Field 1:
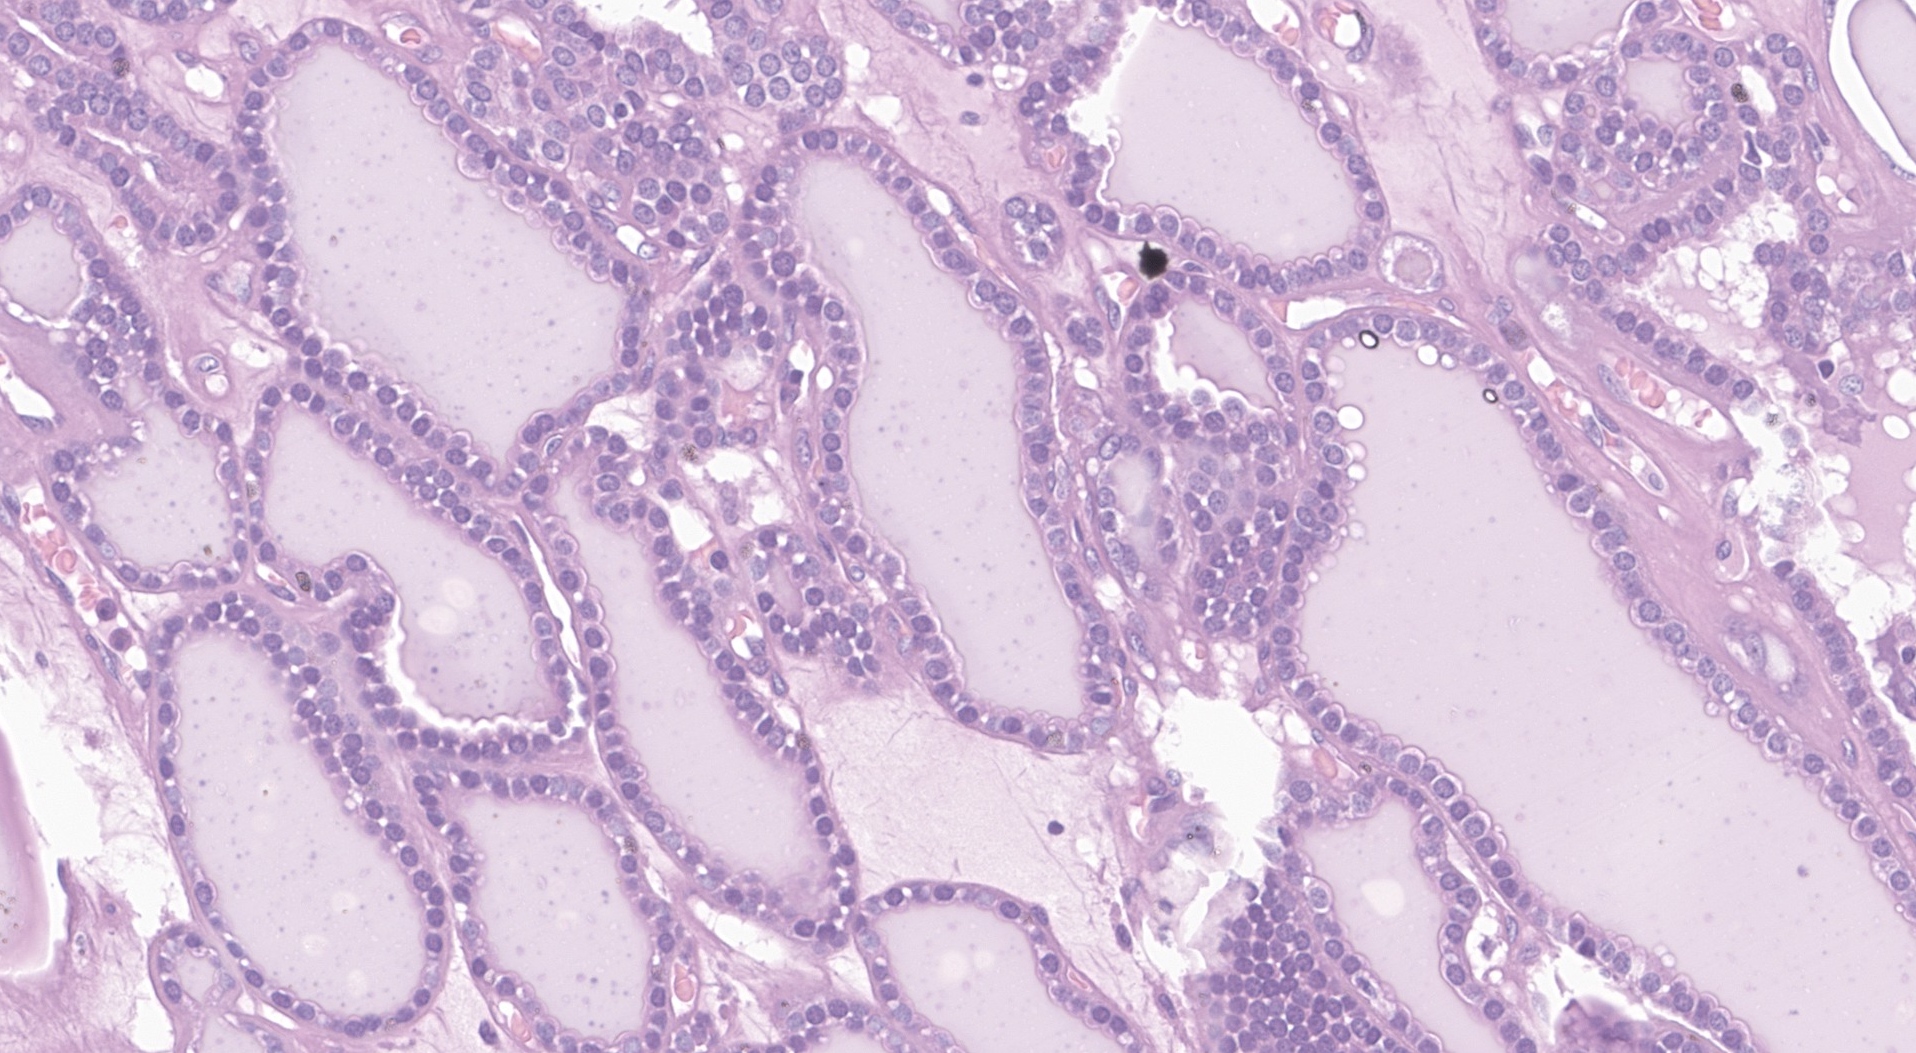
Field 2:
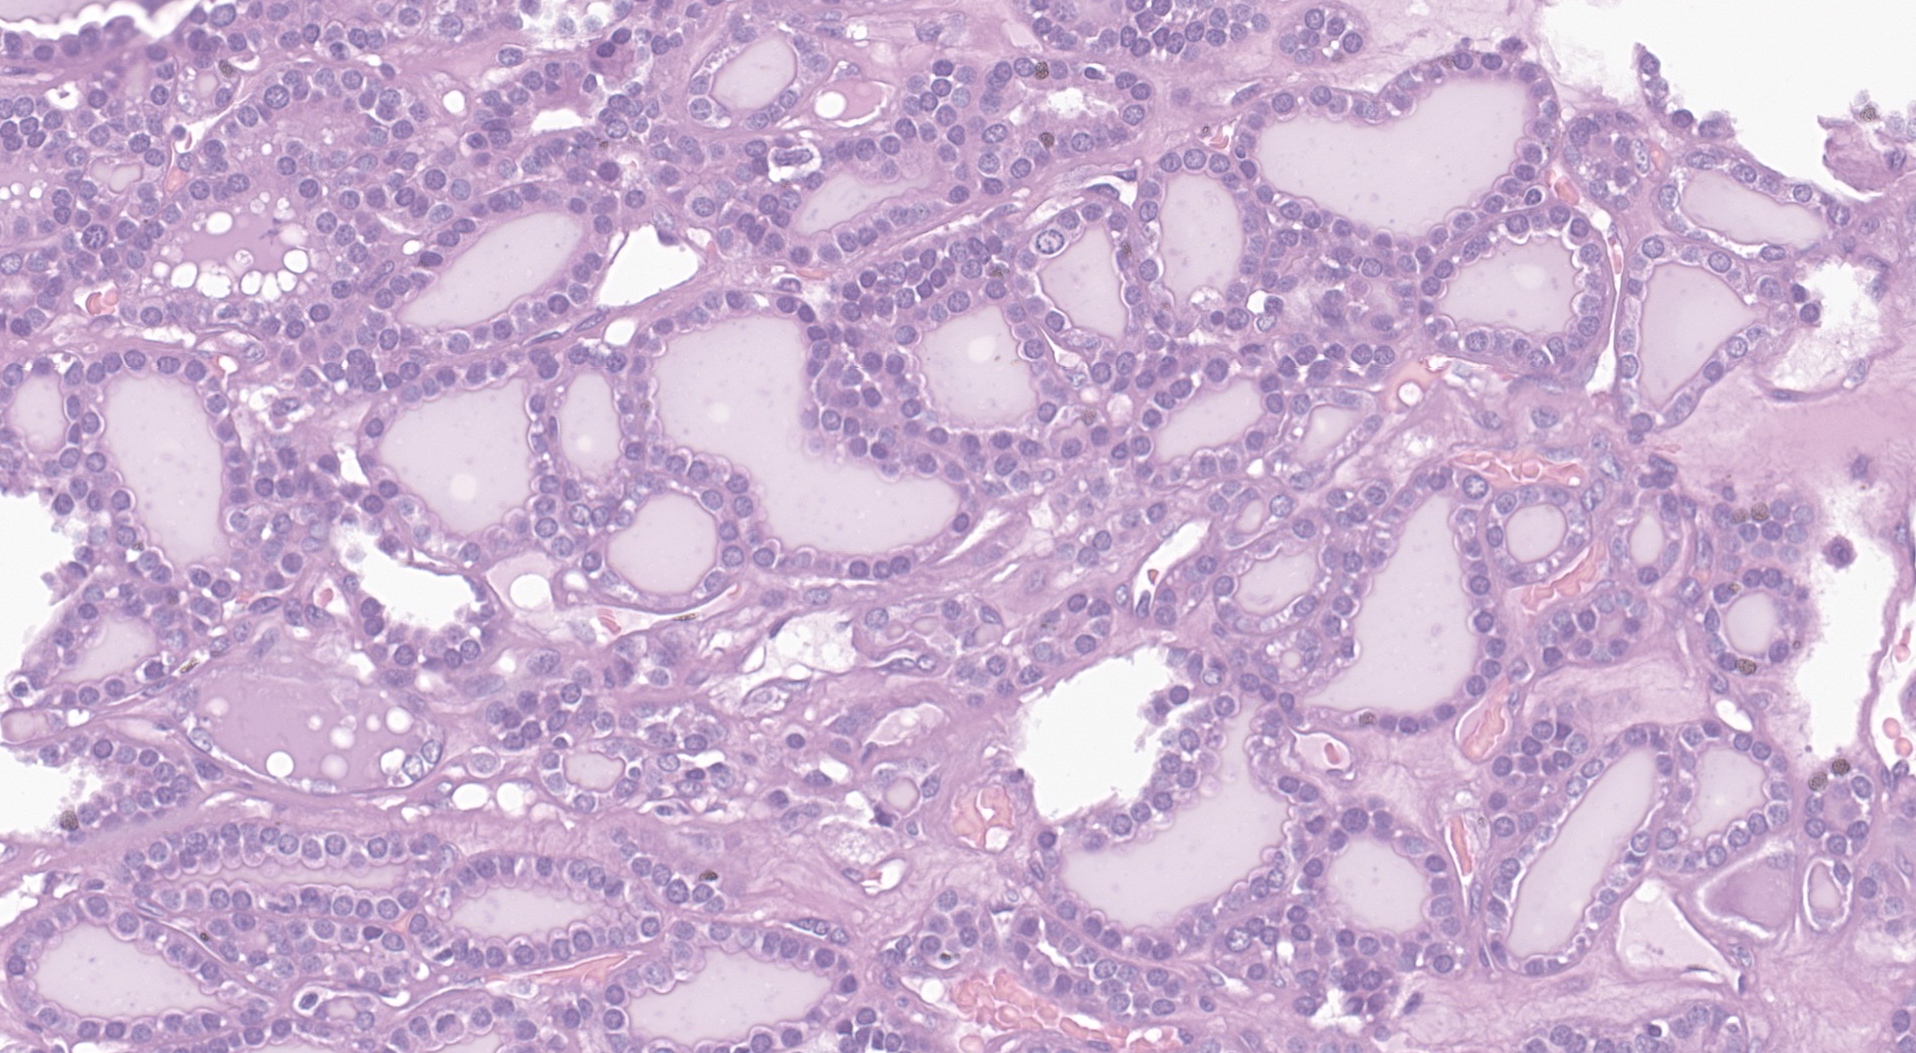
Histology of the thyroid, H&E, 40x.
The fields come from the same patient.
Microscopy: no sign of papillary carcinoma.